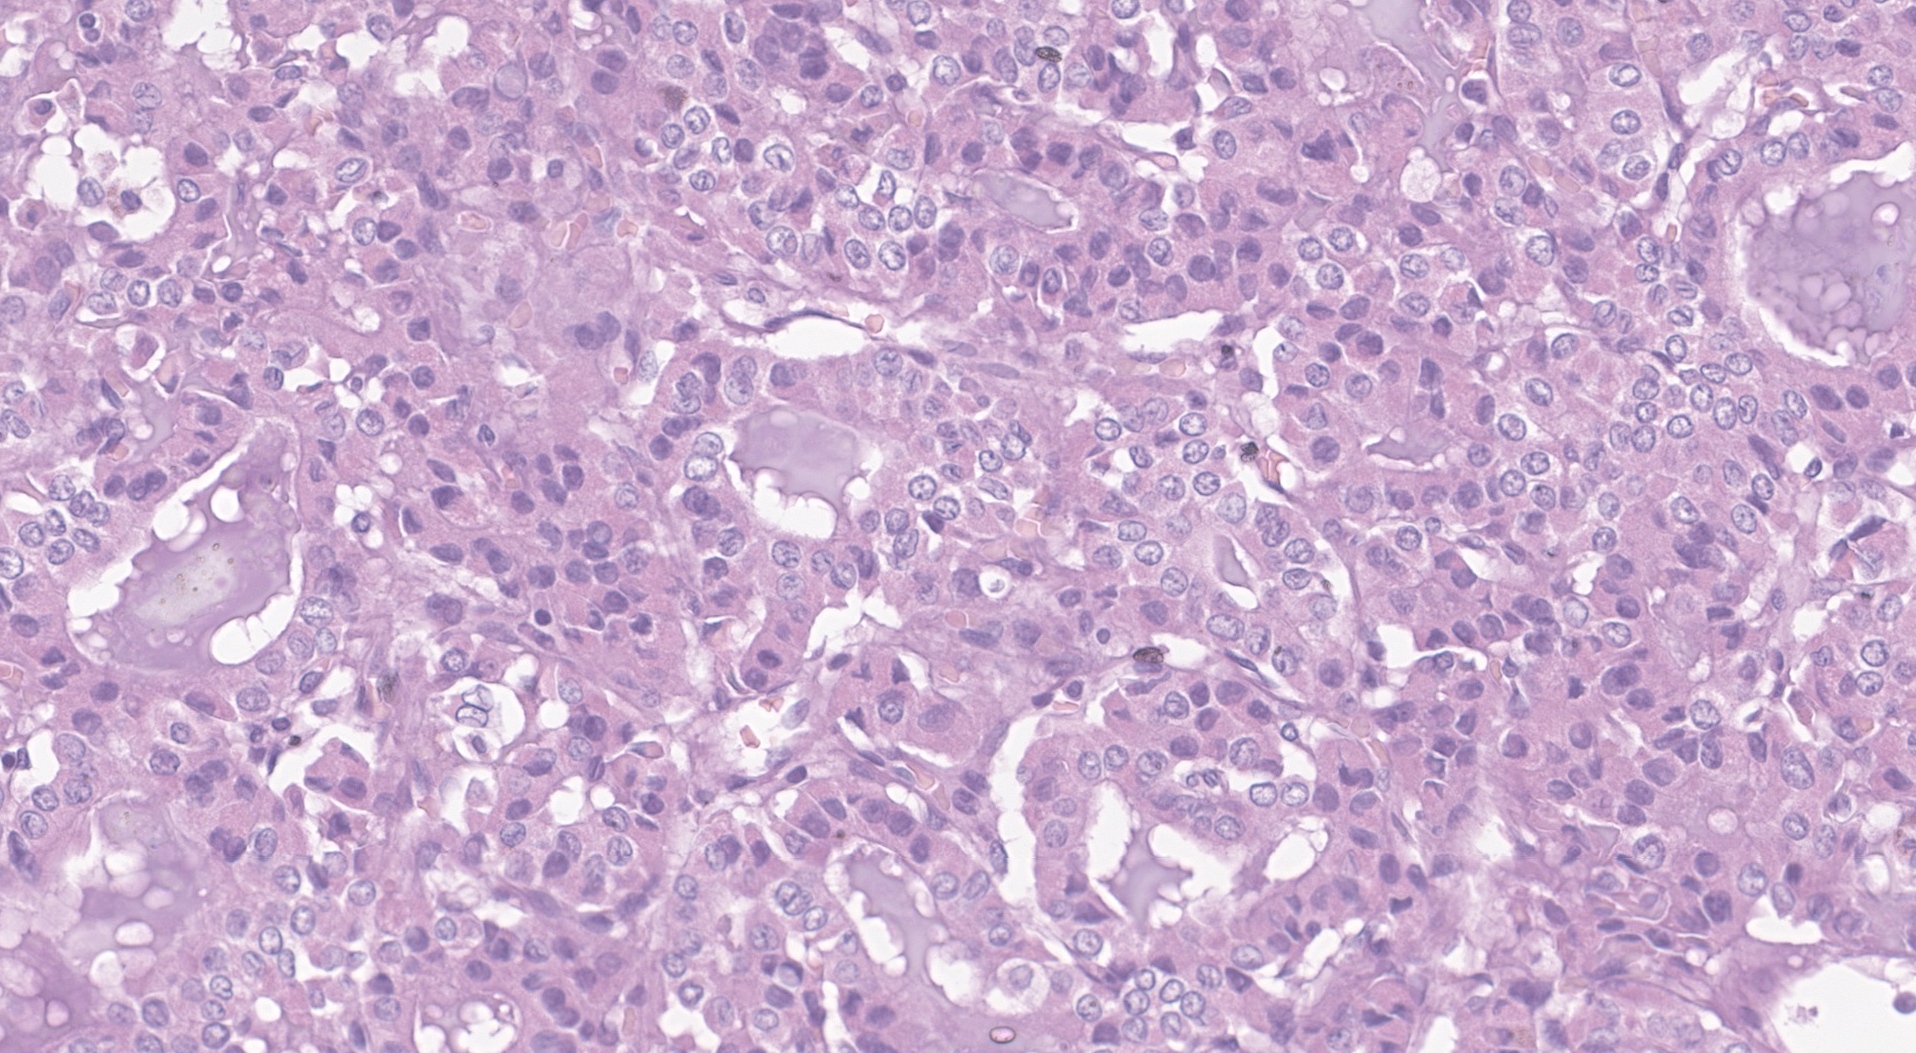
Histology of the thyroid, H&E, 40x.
Impression: features of papillary thyroid carcinoma (PTC).